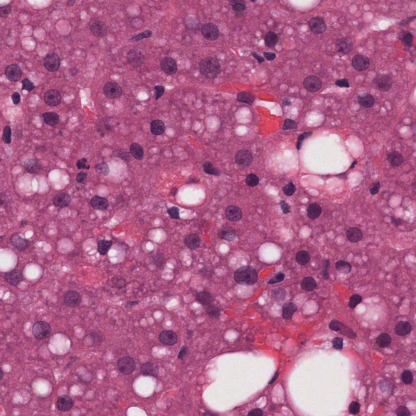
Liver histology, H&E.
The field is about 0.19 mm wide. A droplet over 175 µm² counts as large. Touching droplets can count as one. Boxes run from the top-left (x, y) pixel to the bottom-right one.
Fat droplets take up about 10% of the tissue in this field, a mix of large and small droplets: 3 large fat droplets (about 4% of the tissue) and about 70 small fat droplets.
The large fat droplets:
(207, 352) to (275, 410)
(291, 353) to (349, 415)
(304, 143) to (350, 172)